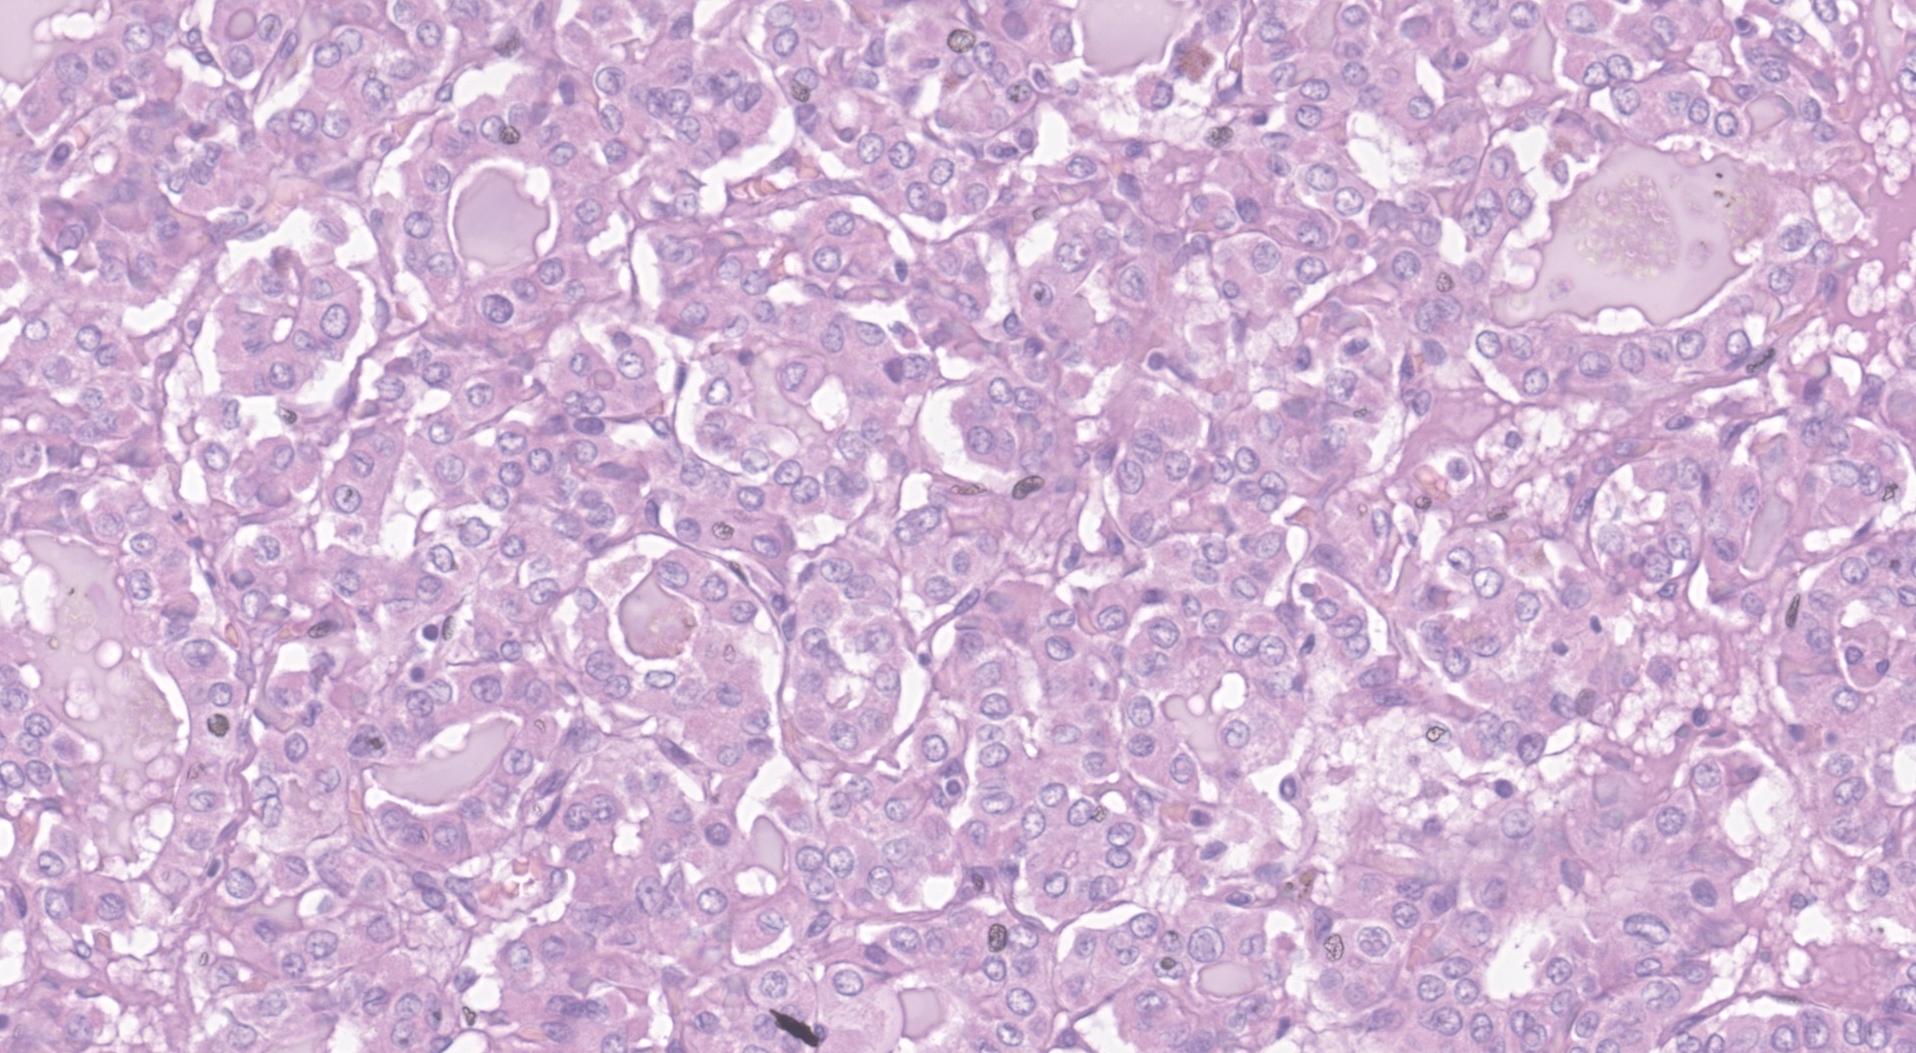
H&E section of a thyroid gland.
The appearance is that of papillary thyroid carcinoma.